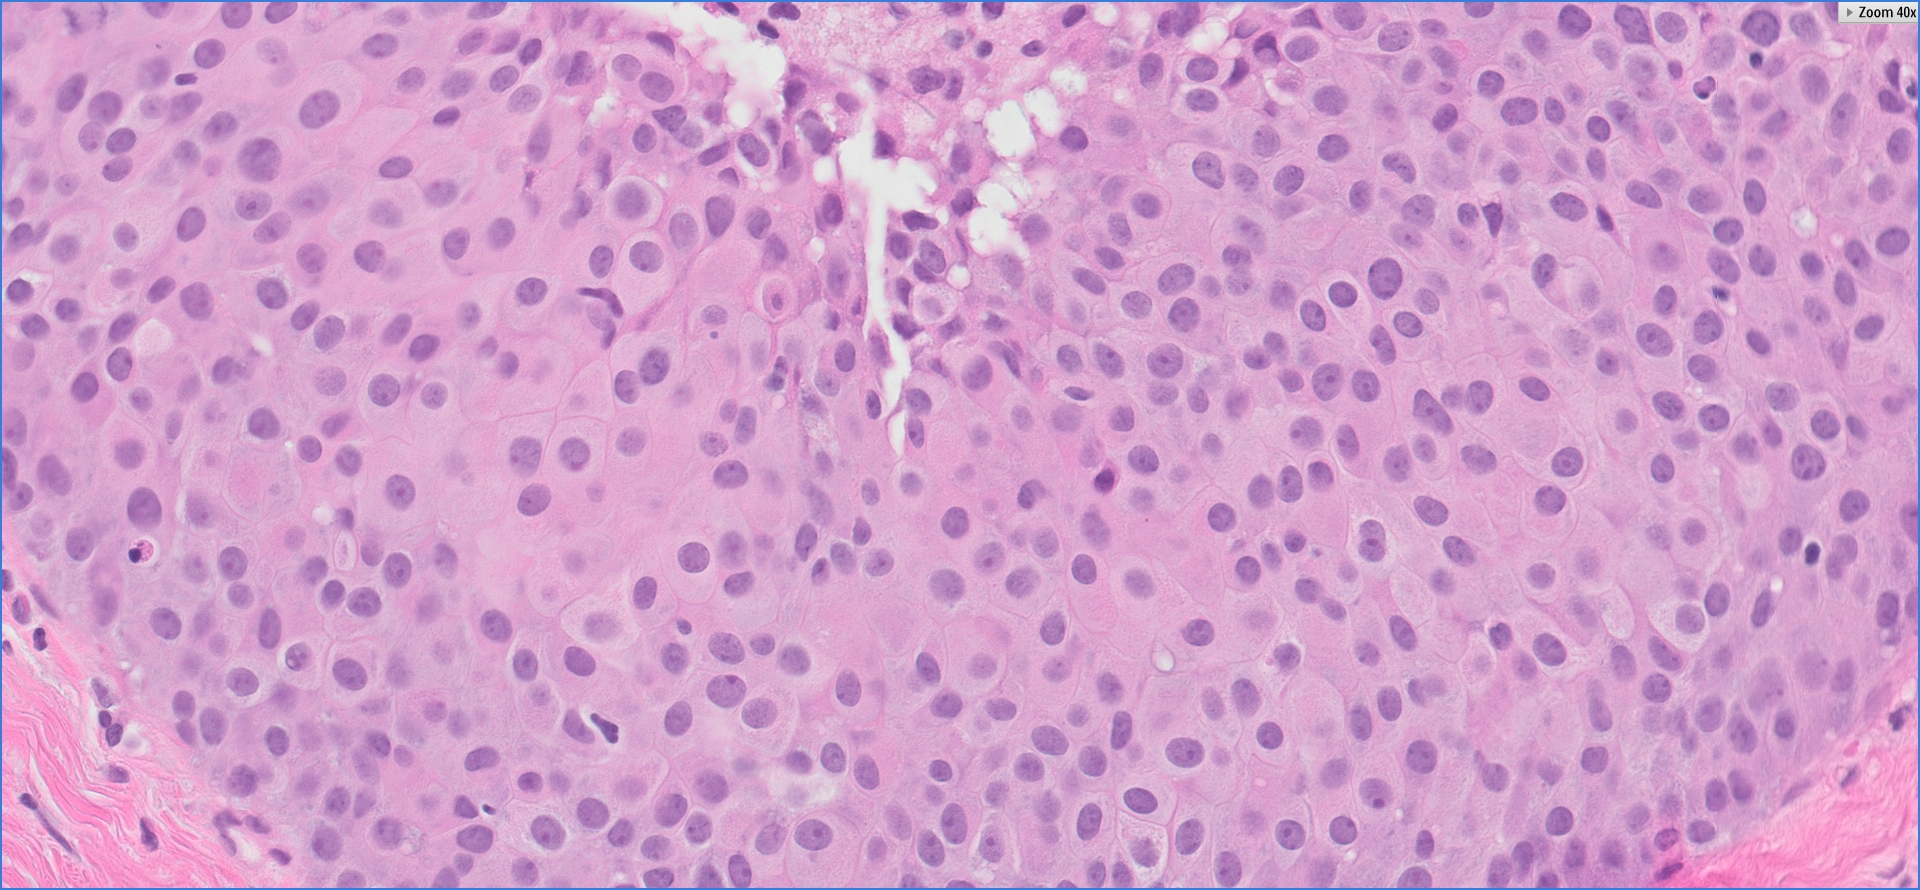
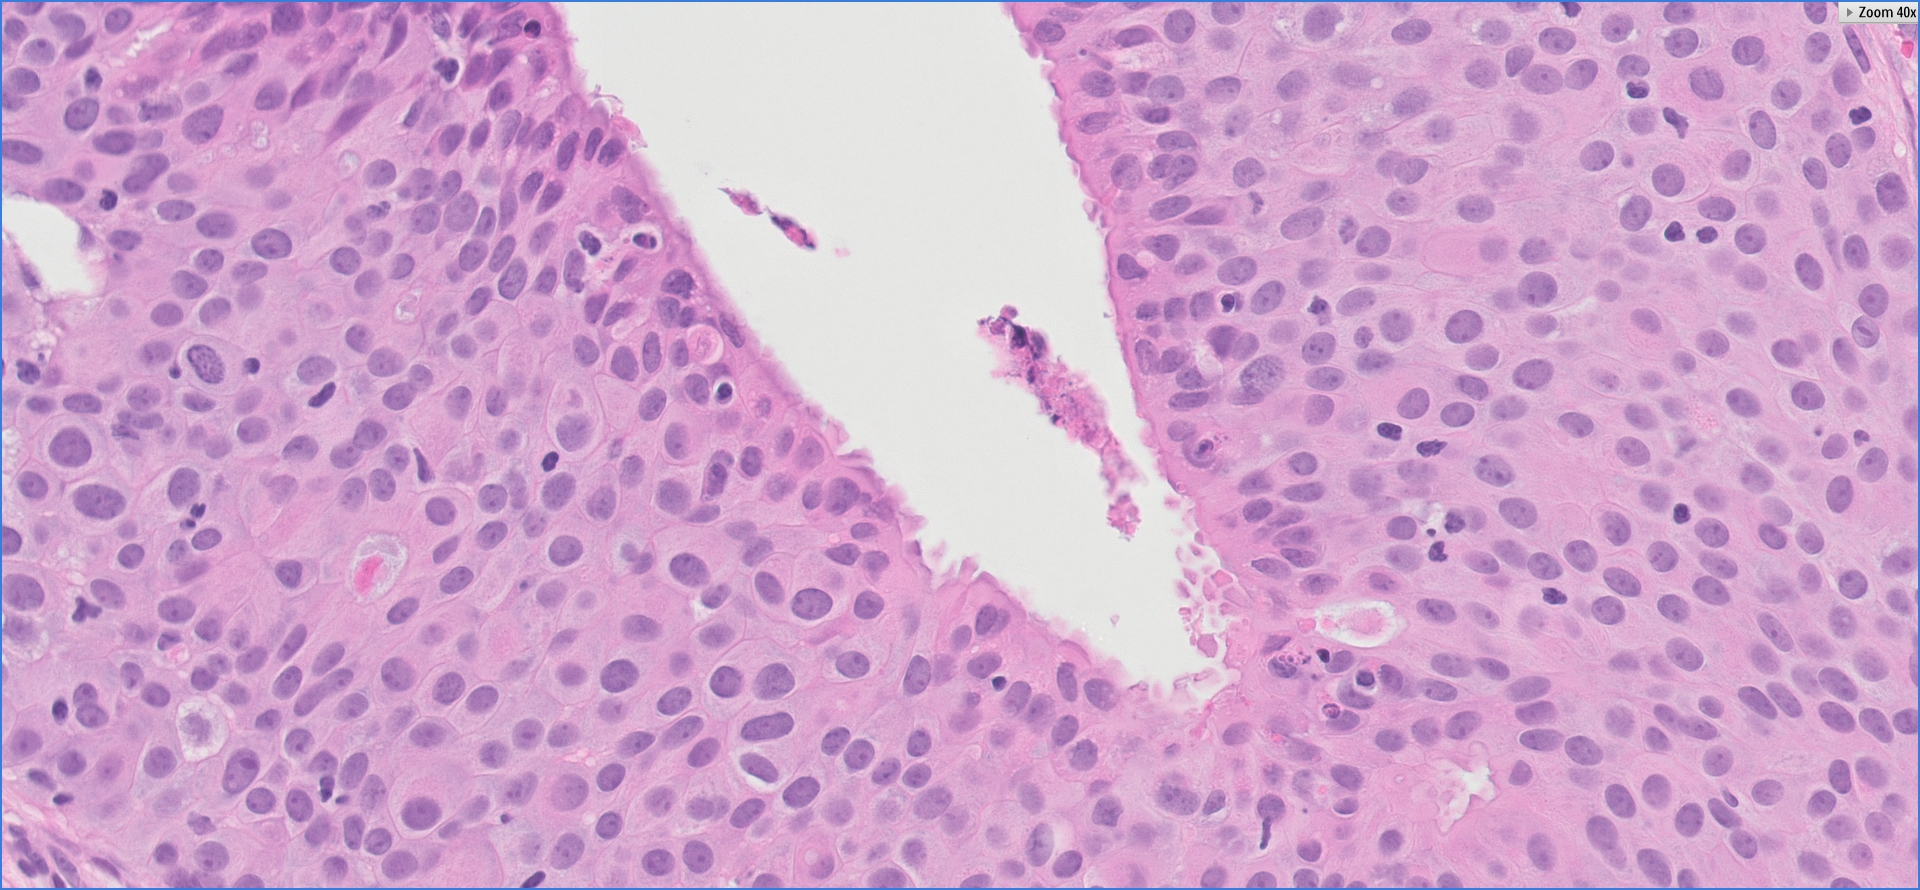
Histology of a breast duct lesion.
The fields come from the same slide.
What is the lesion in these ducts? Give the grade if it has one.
Ductal carcinoma in situ (DCIS).
Intermediate grade.